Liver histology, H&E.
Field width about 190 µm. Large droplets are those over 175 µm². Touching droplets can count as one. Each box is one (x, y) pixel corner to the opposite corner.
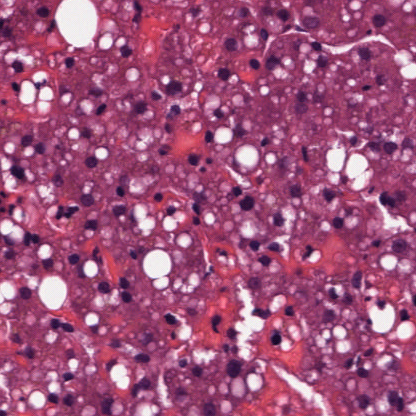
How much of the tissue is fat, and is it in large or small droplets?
About 7%.
Mostly small droplets by area: 1 large fat droplet (about 0.9% of the tissue) and about 100 small fat droplets.
The large fat droplet:
(57, 0) to (95, 46)